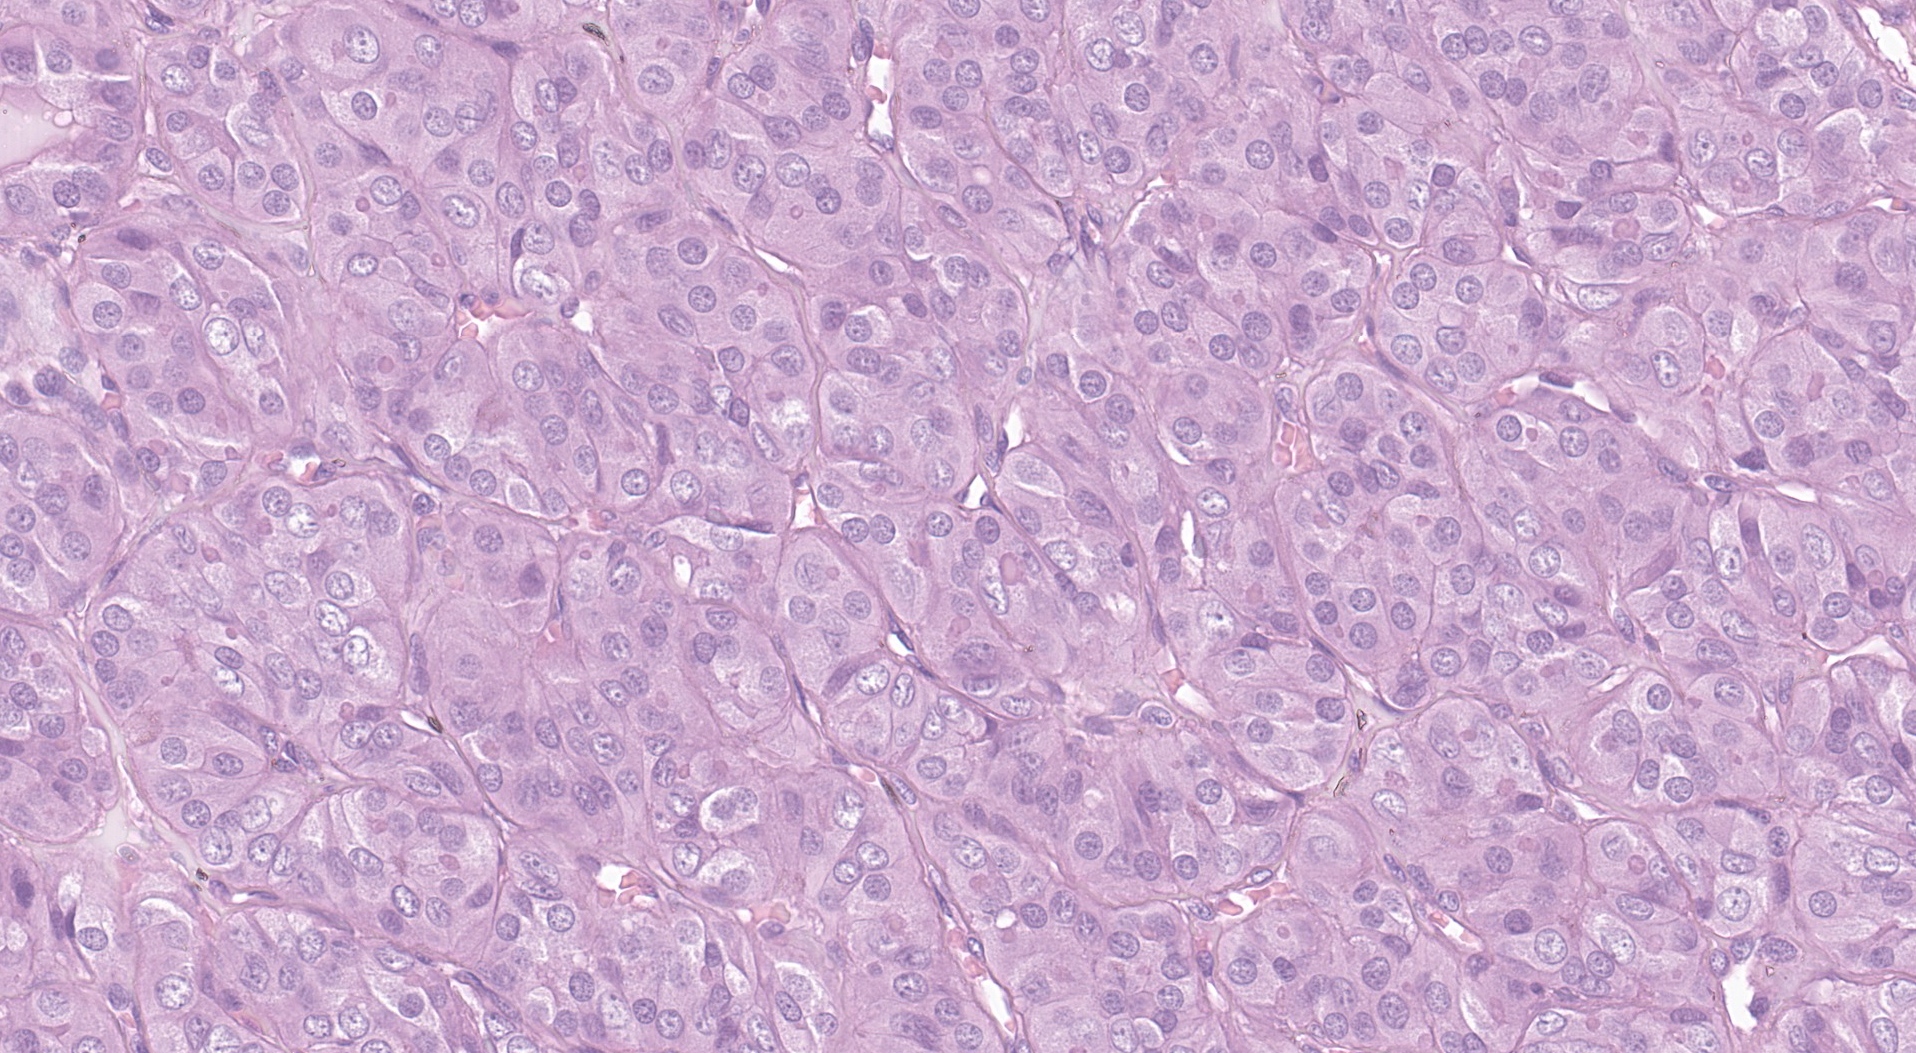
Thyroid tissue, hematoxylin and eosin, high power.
Microscopy: features of papillary thyroid carcinoma.